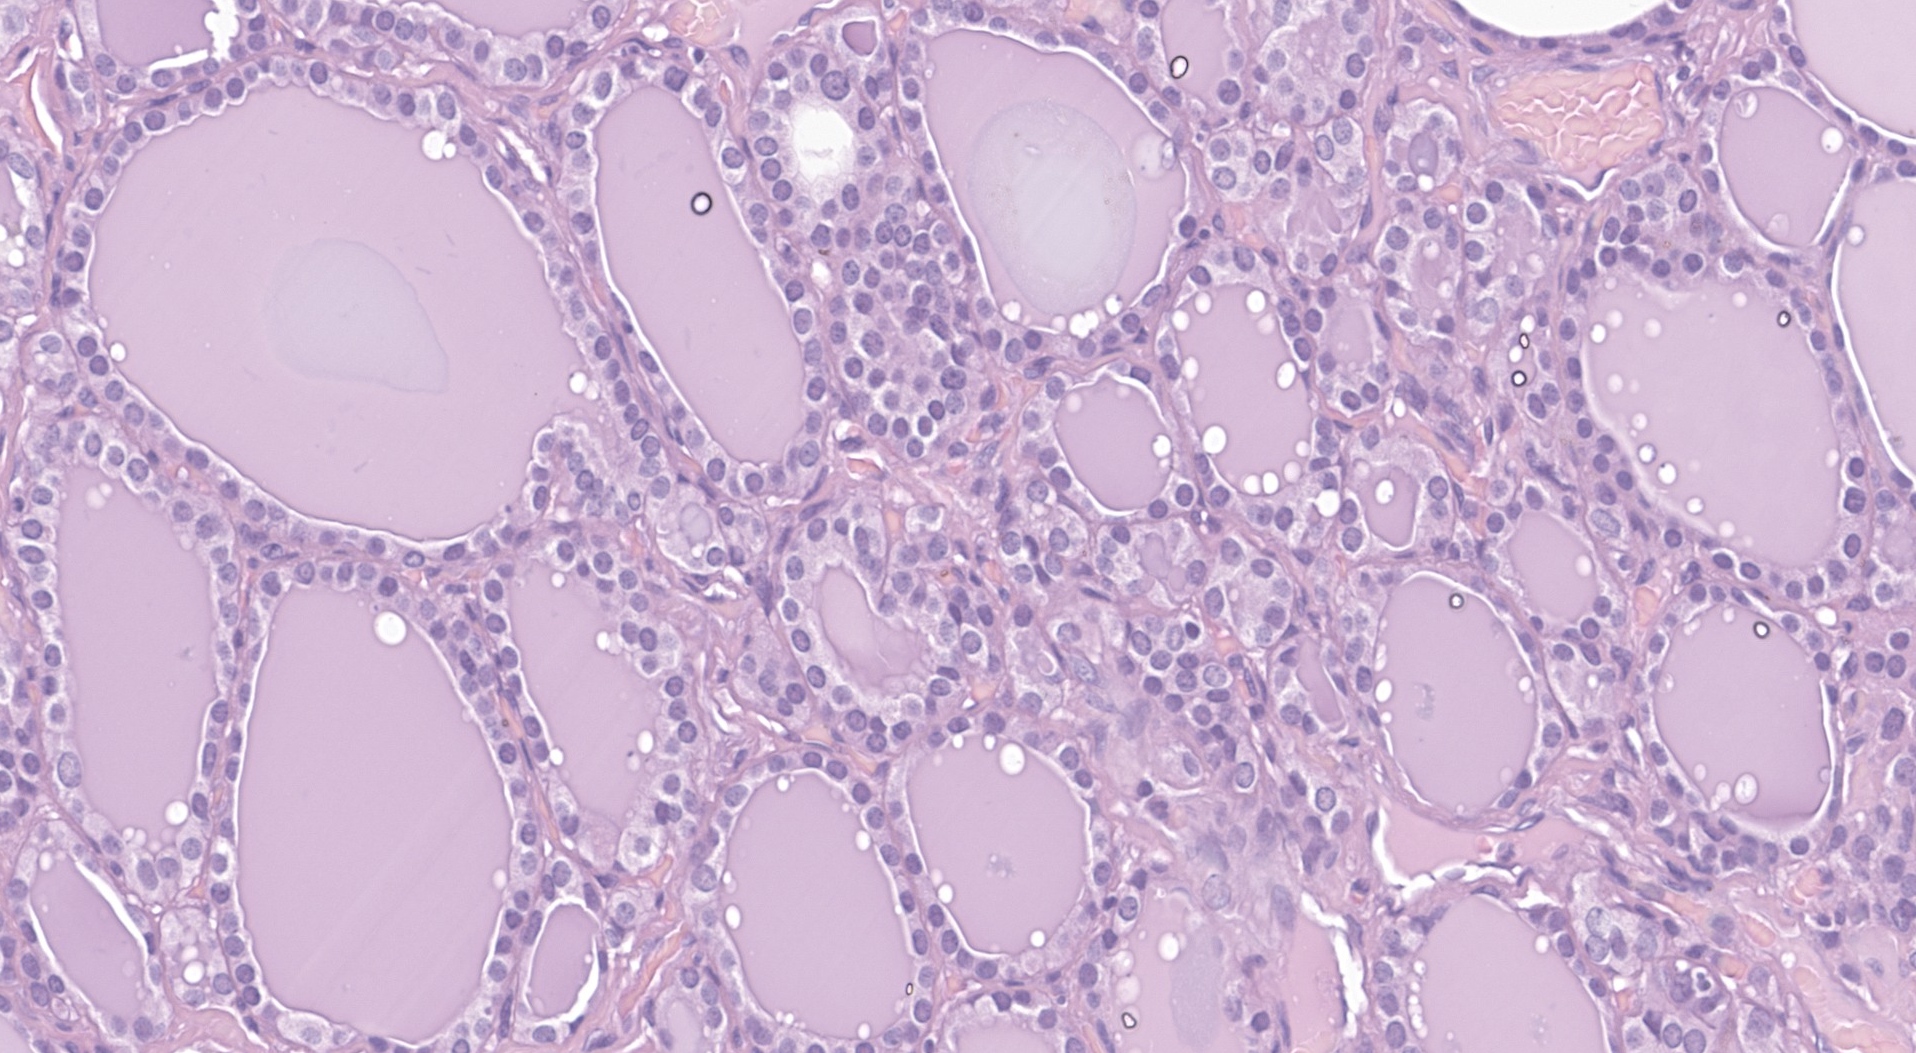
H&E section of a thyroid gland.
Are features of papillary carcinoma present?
No. There are no features of papillary thyroid carcinoma.